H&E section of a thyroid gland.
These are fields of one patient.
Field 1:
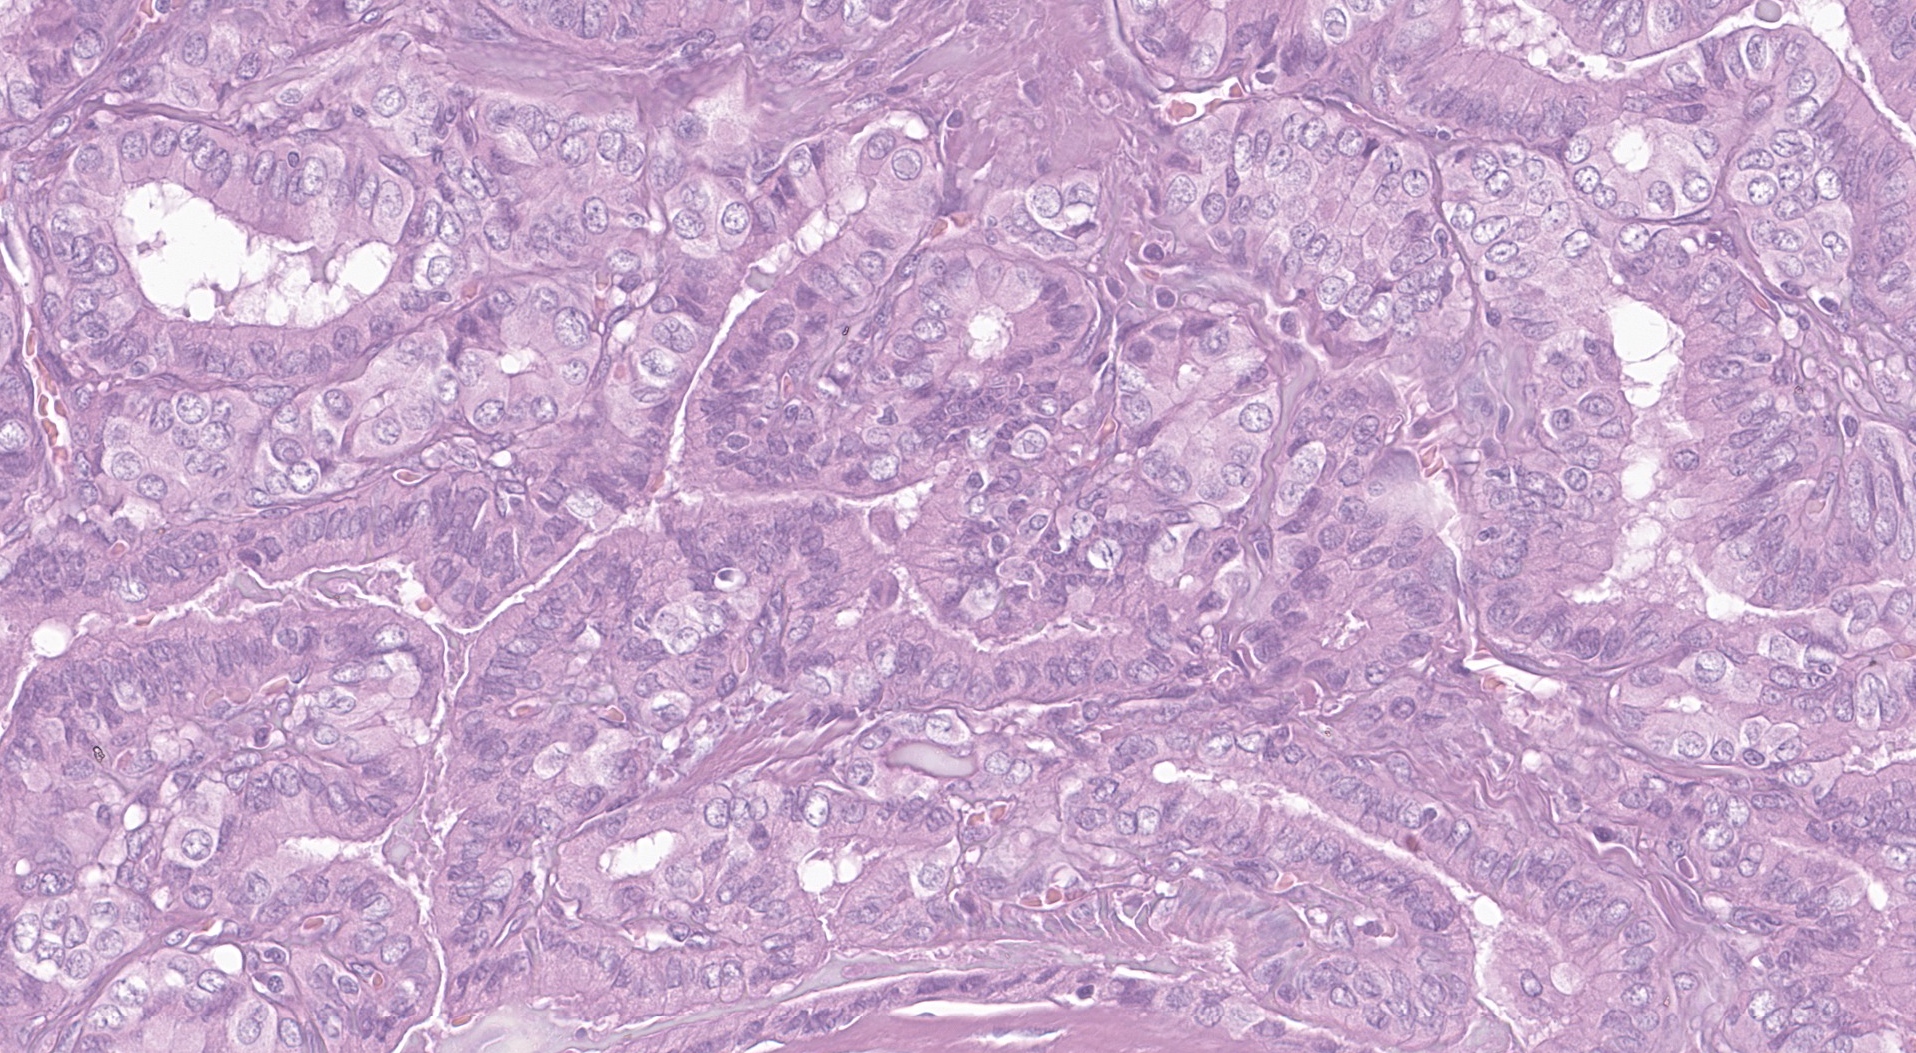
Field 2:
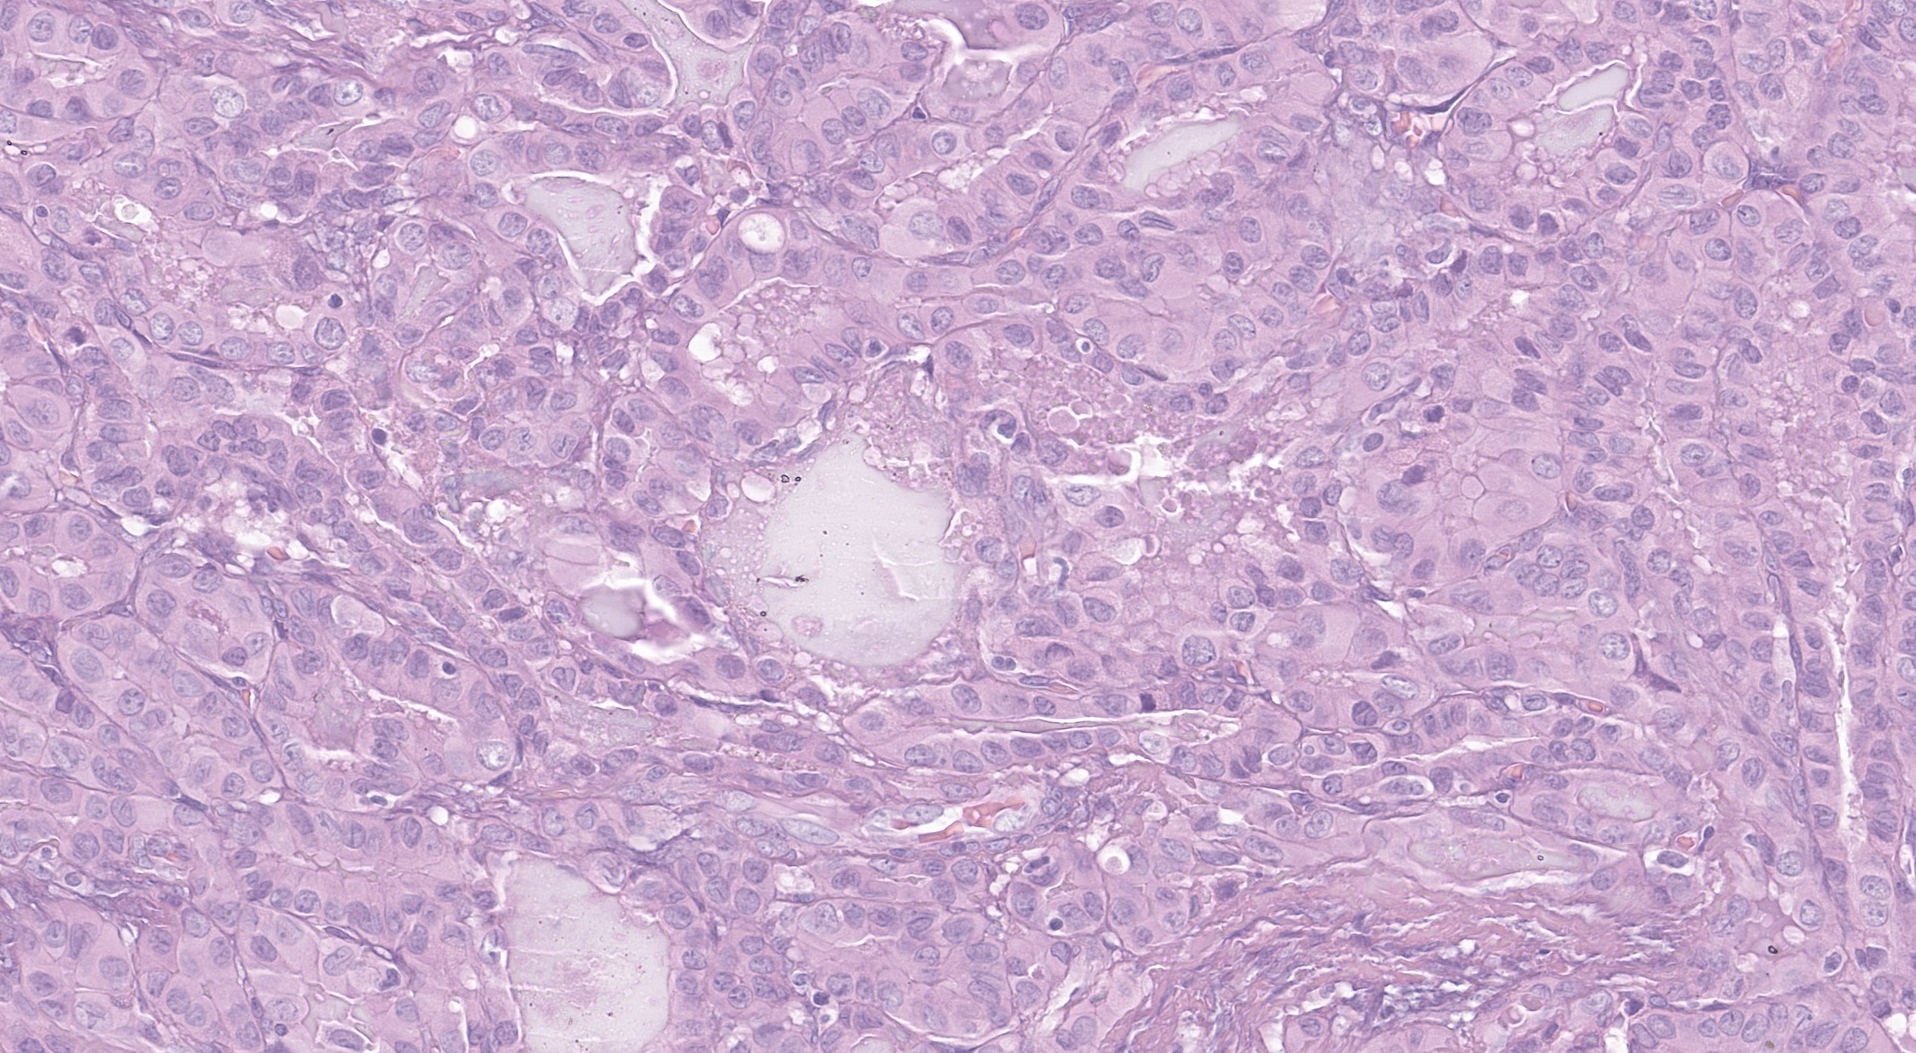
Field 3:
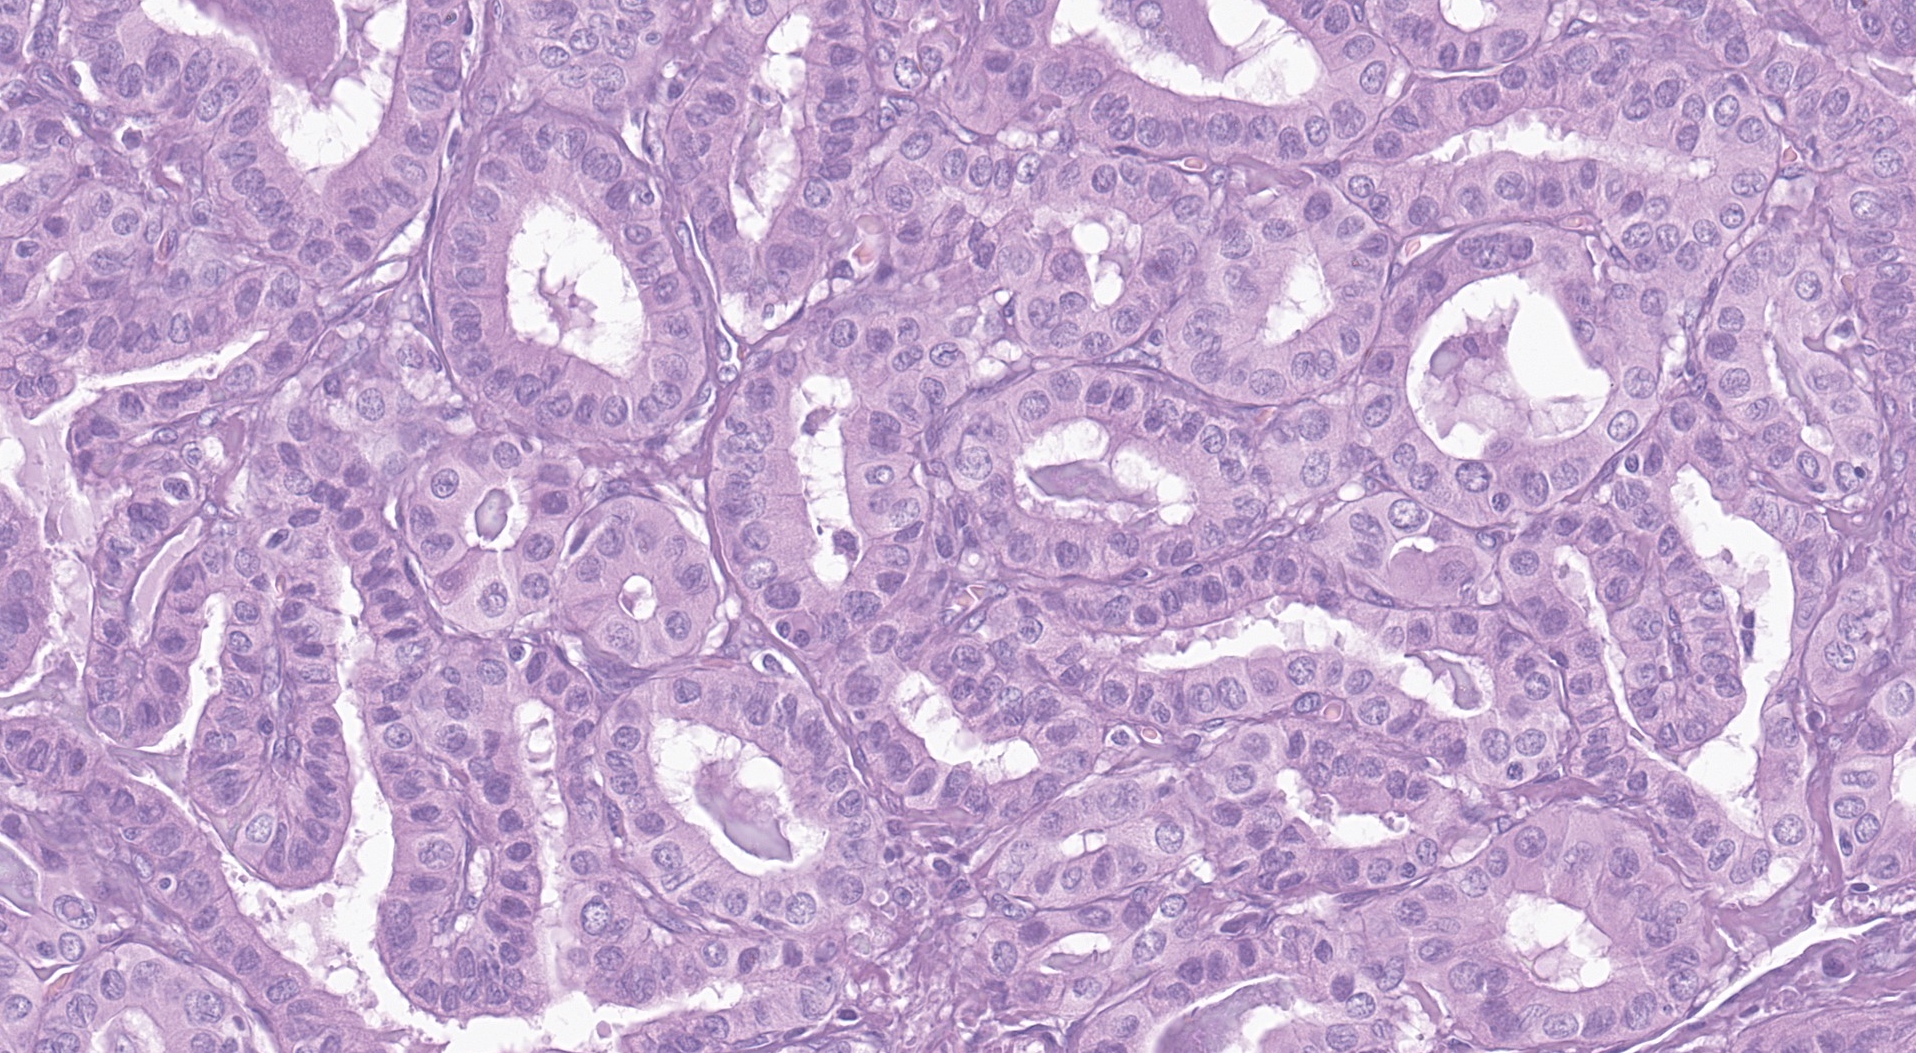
Findings: consistent with papillary carcinoma.